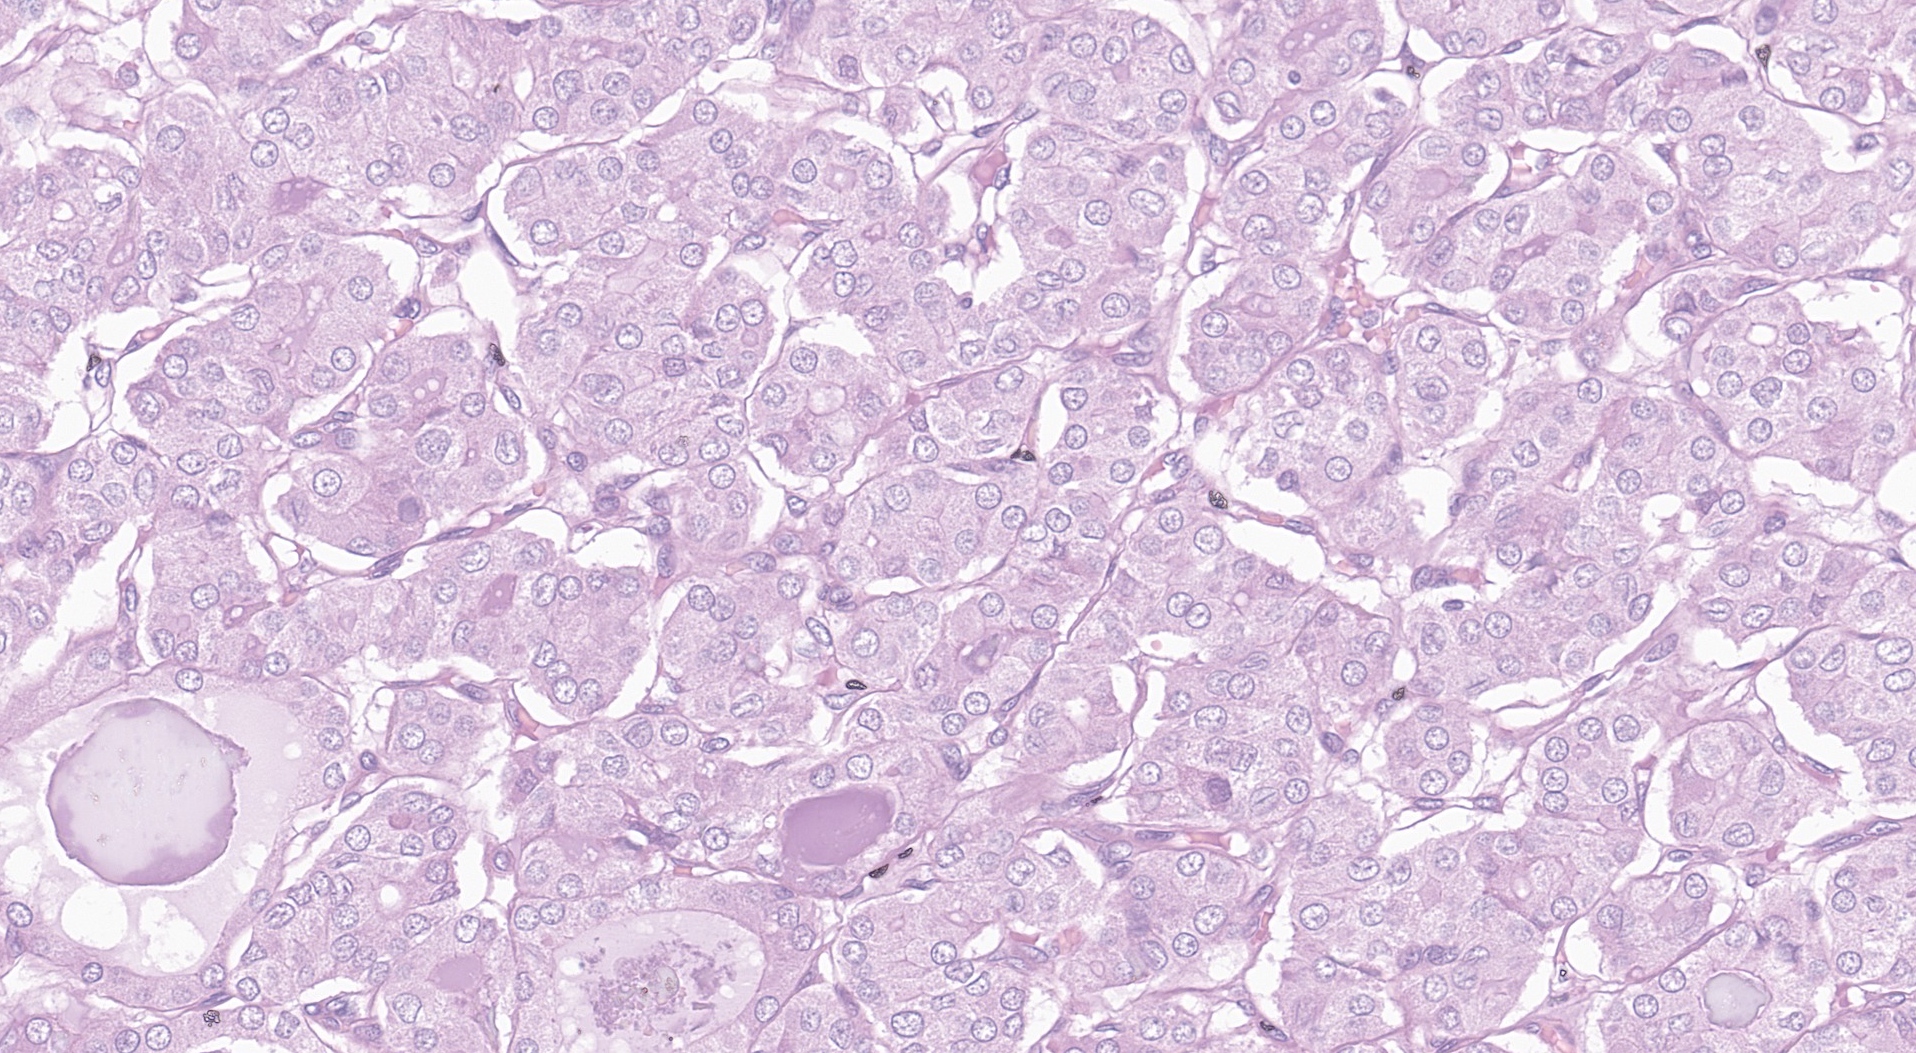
Thyroid tissue, hematoxylin and eosin, high power.
The tissue shows features of papillary thyroid carcinoma.